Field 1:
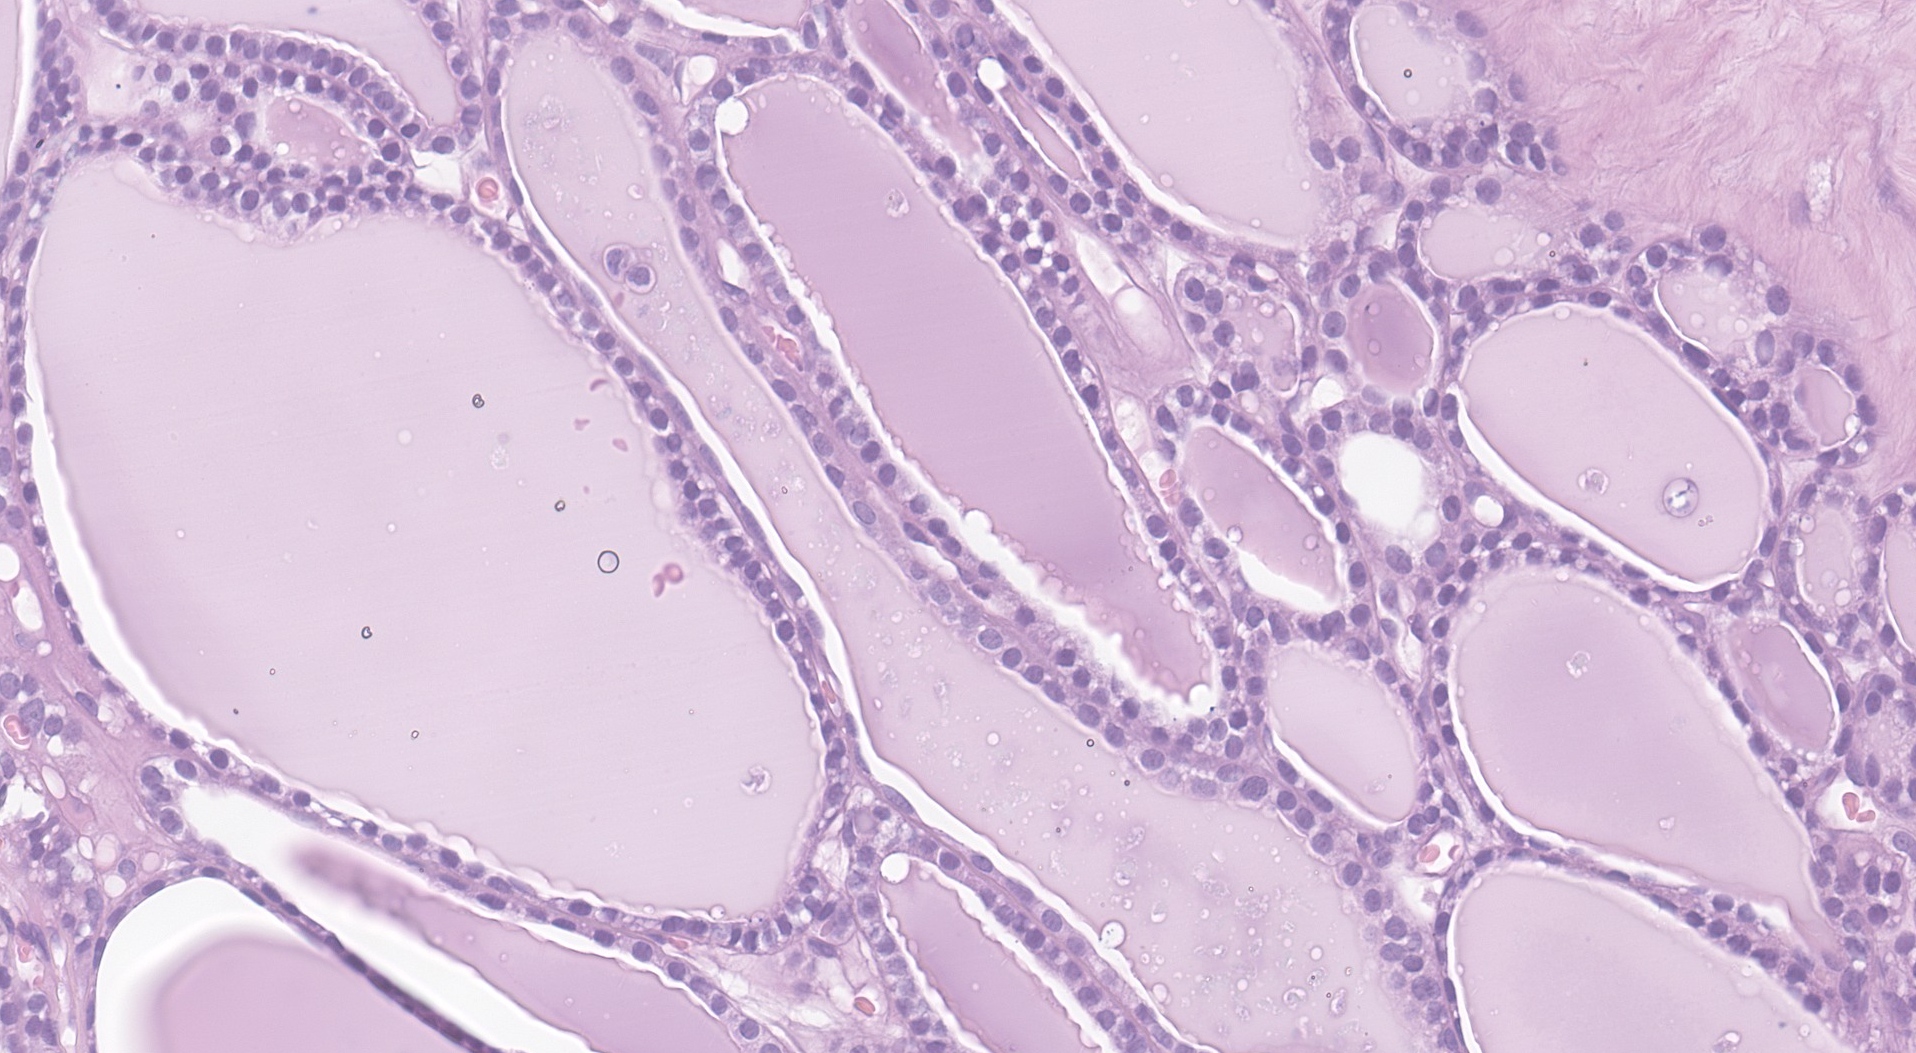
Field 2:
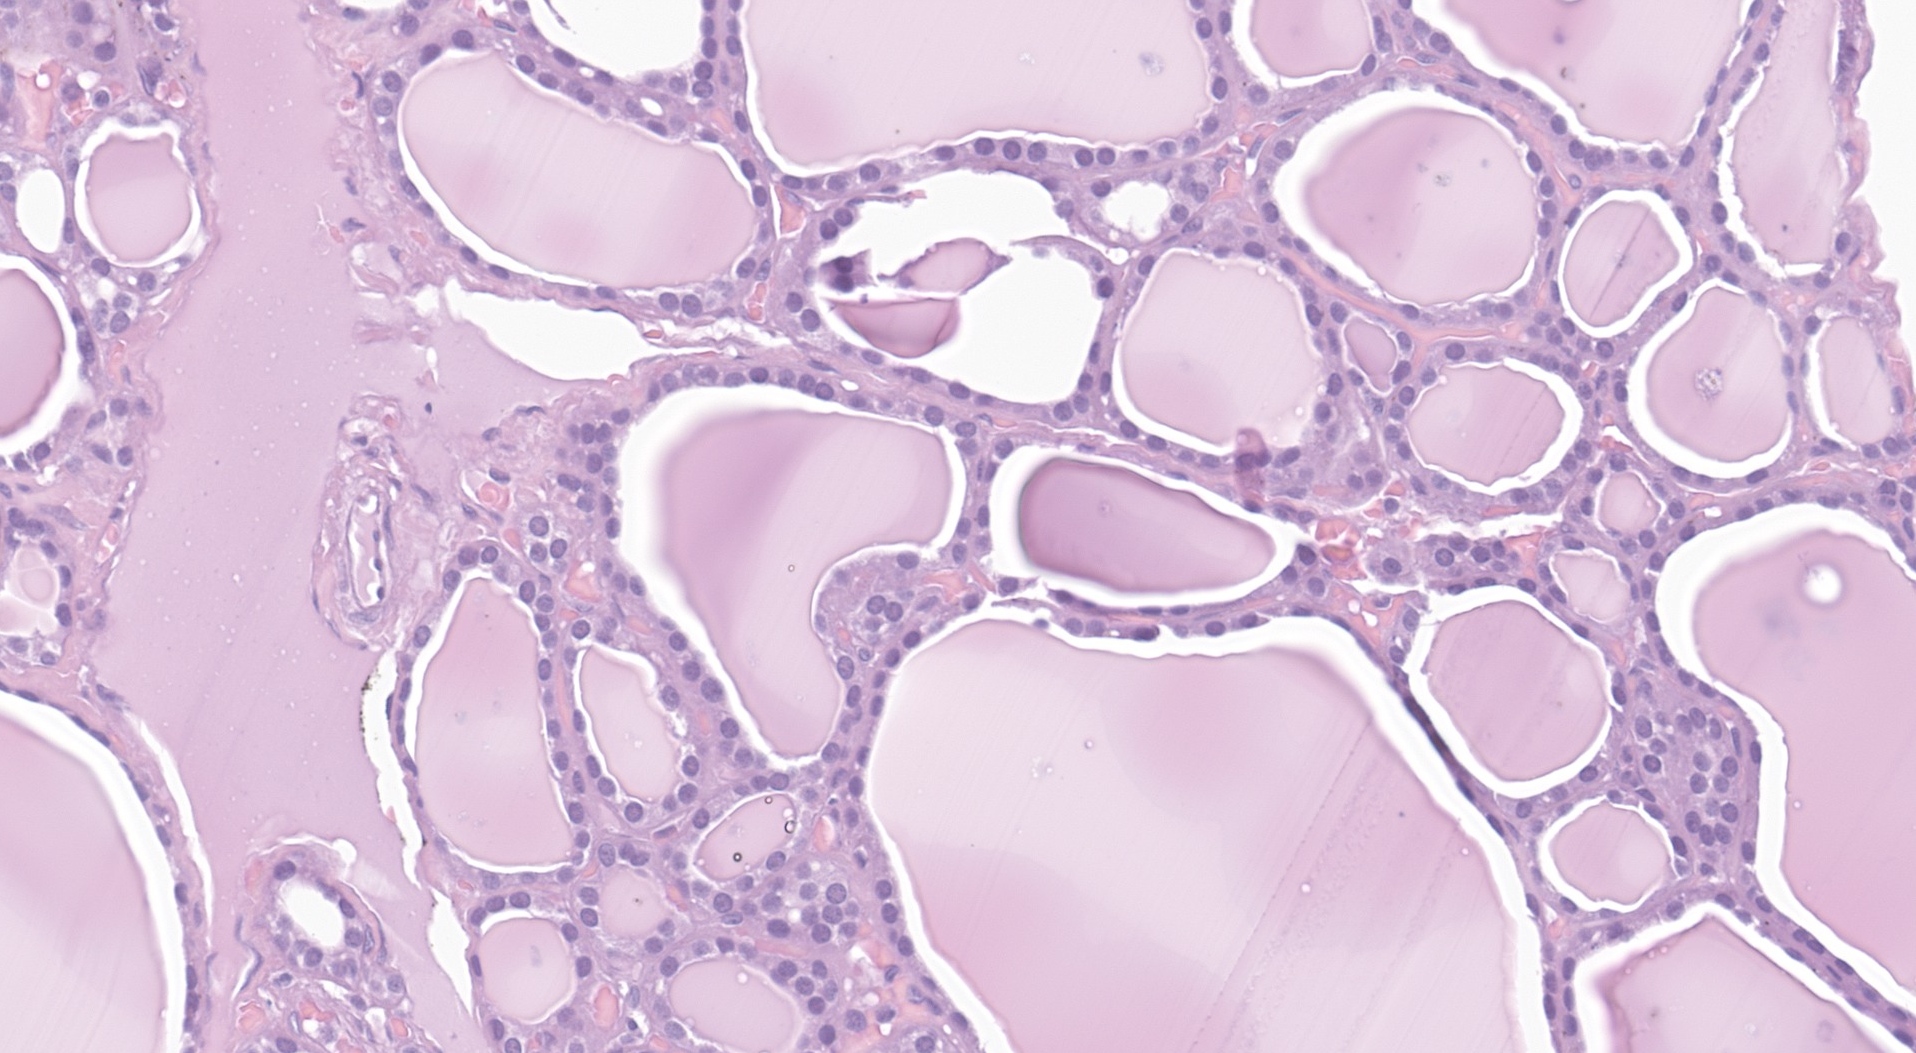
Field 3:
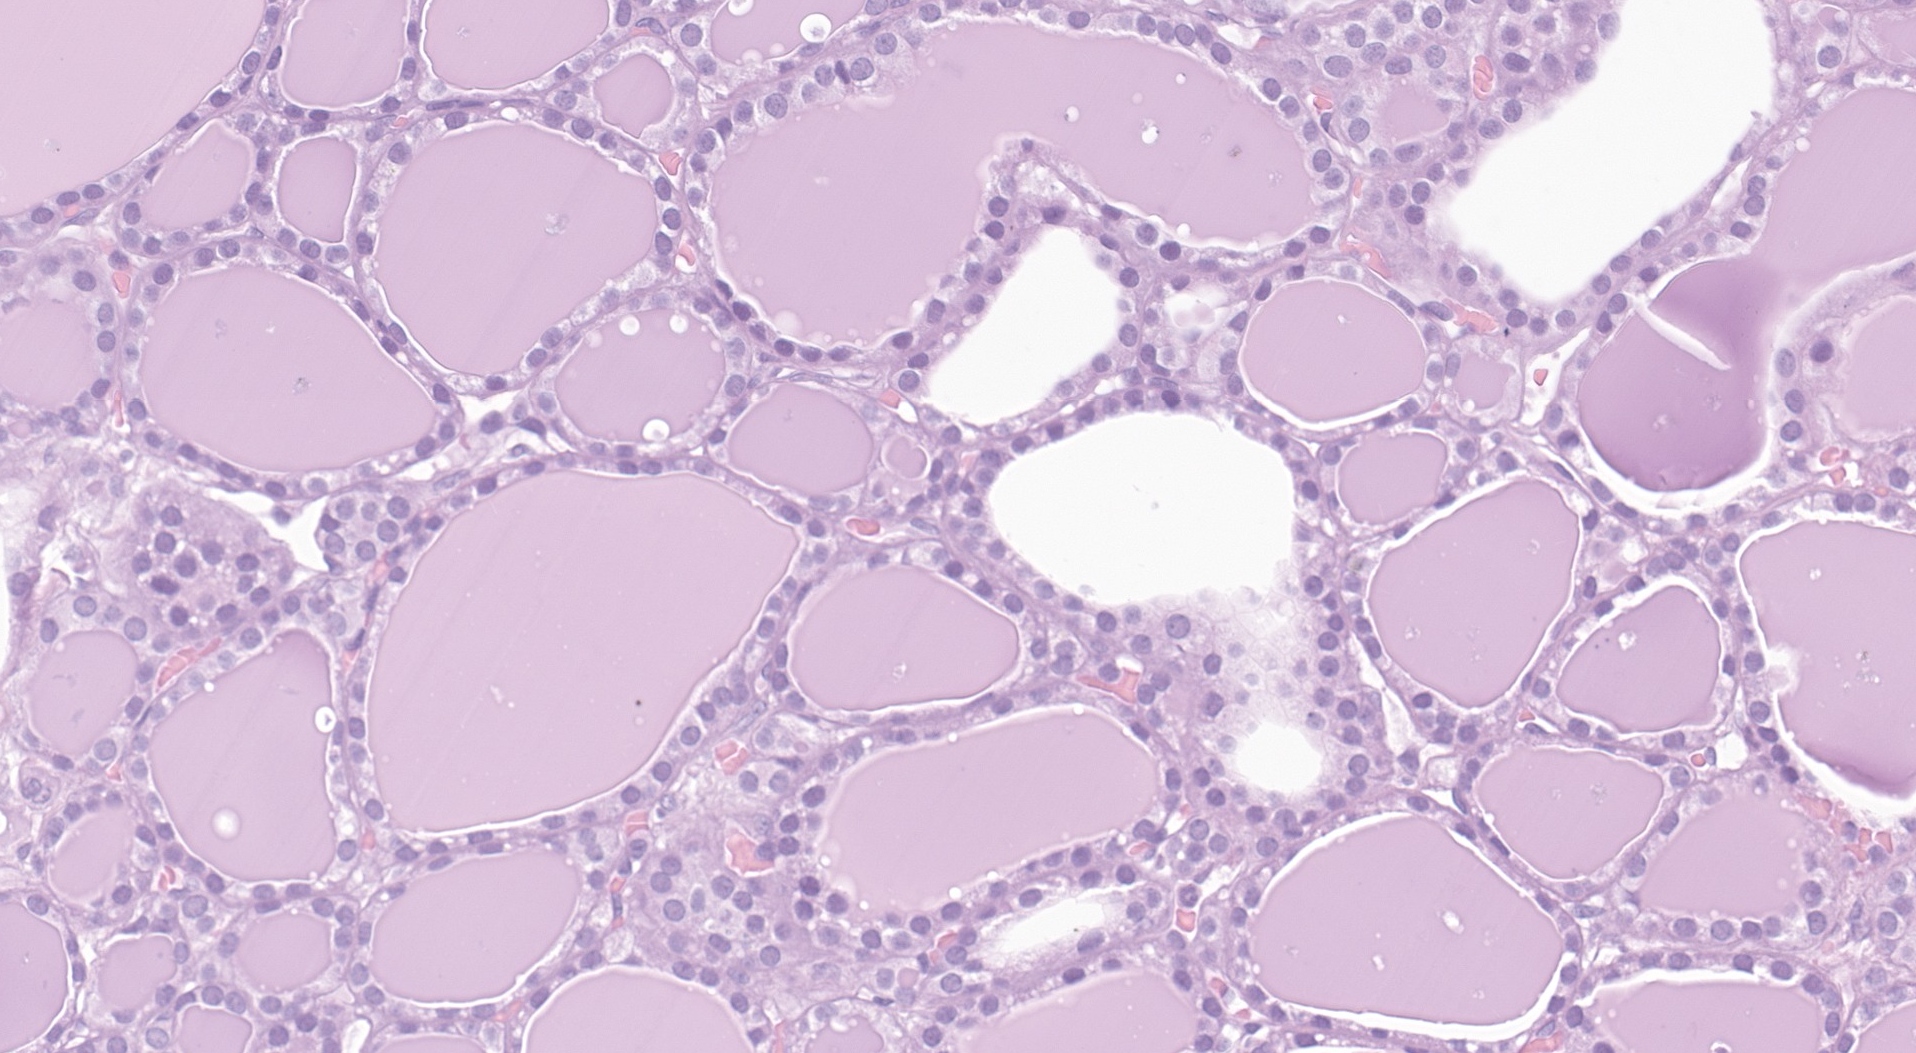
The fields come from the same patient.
Histology of the thyroid, H&E, 40x.
Impression: no features of papillary thyroid carcinoma.